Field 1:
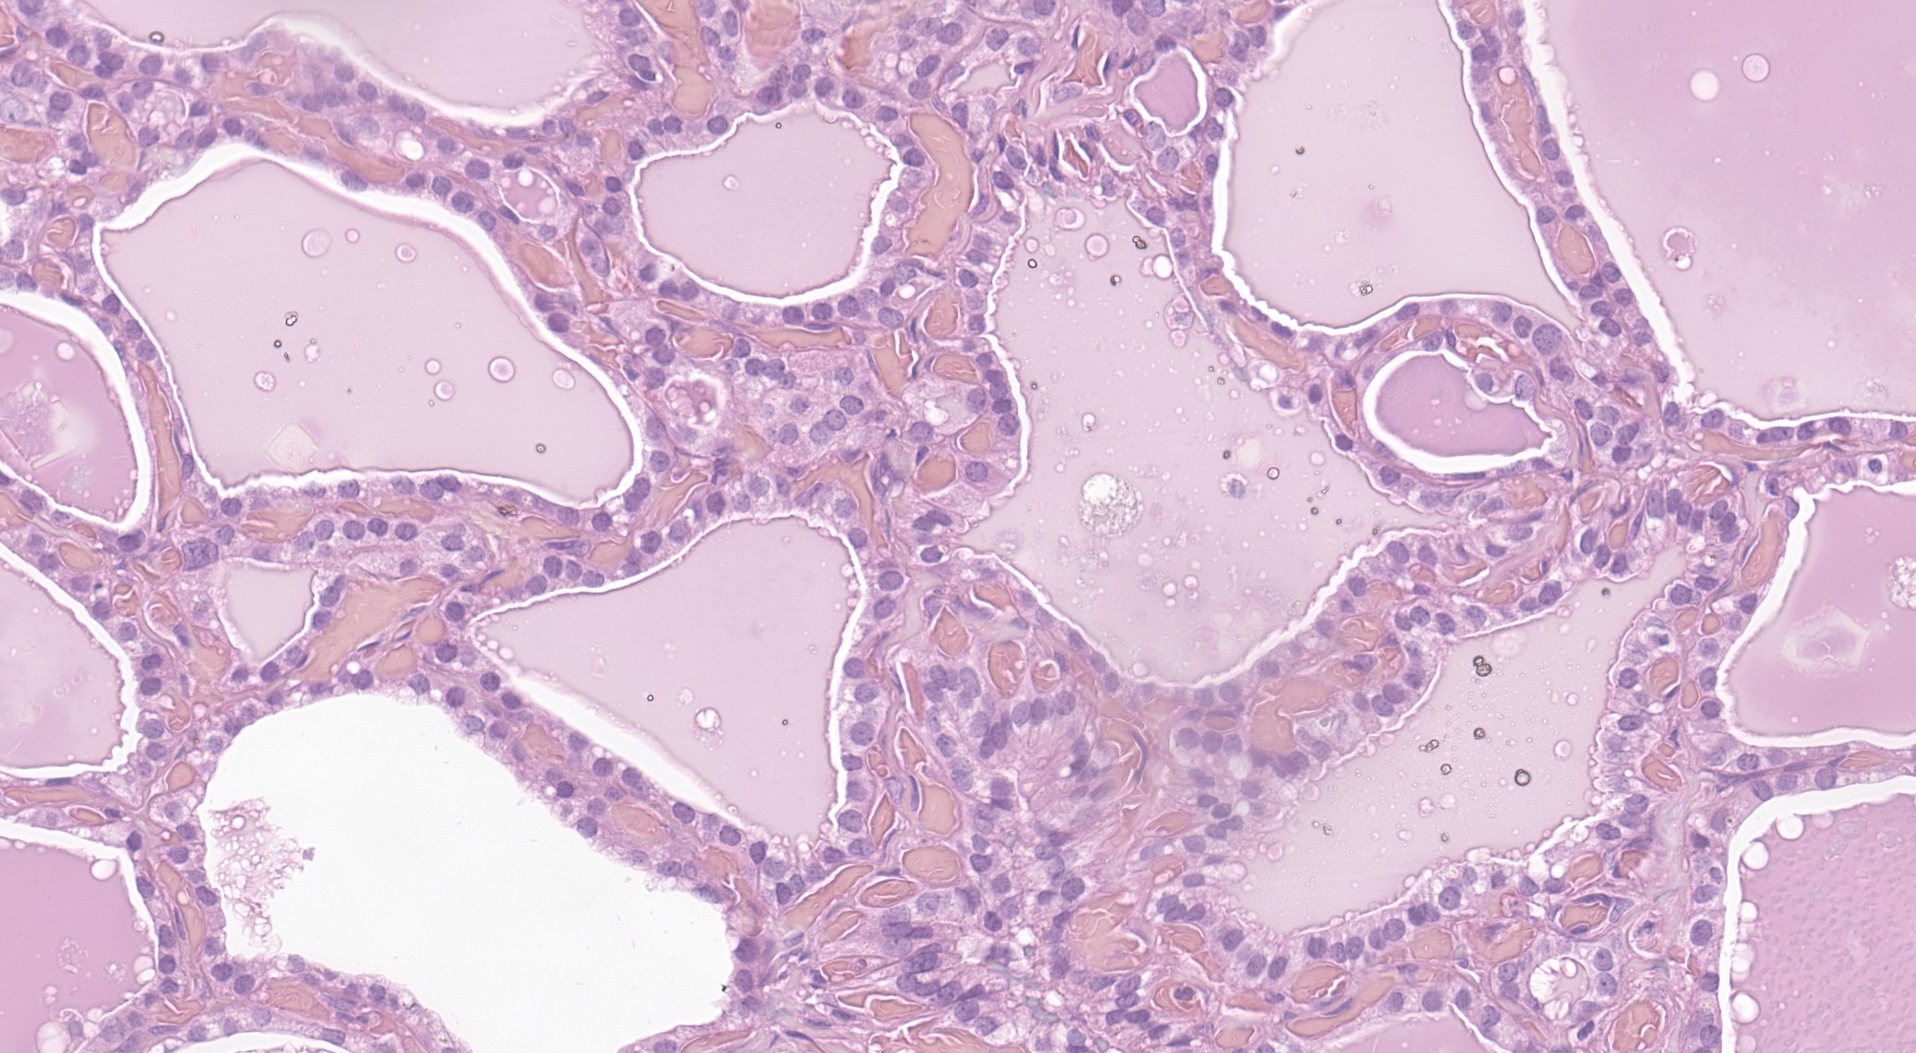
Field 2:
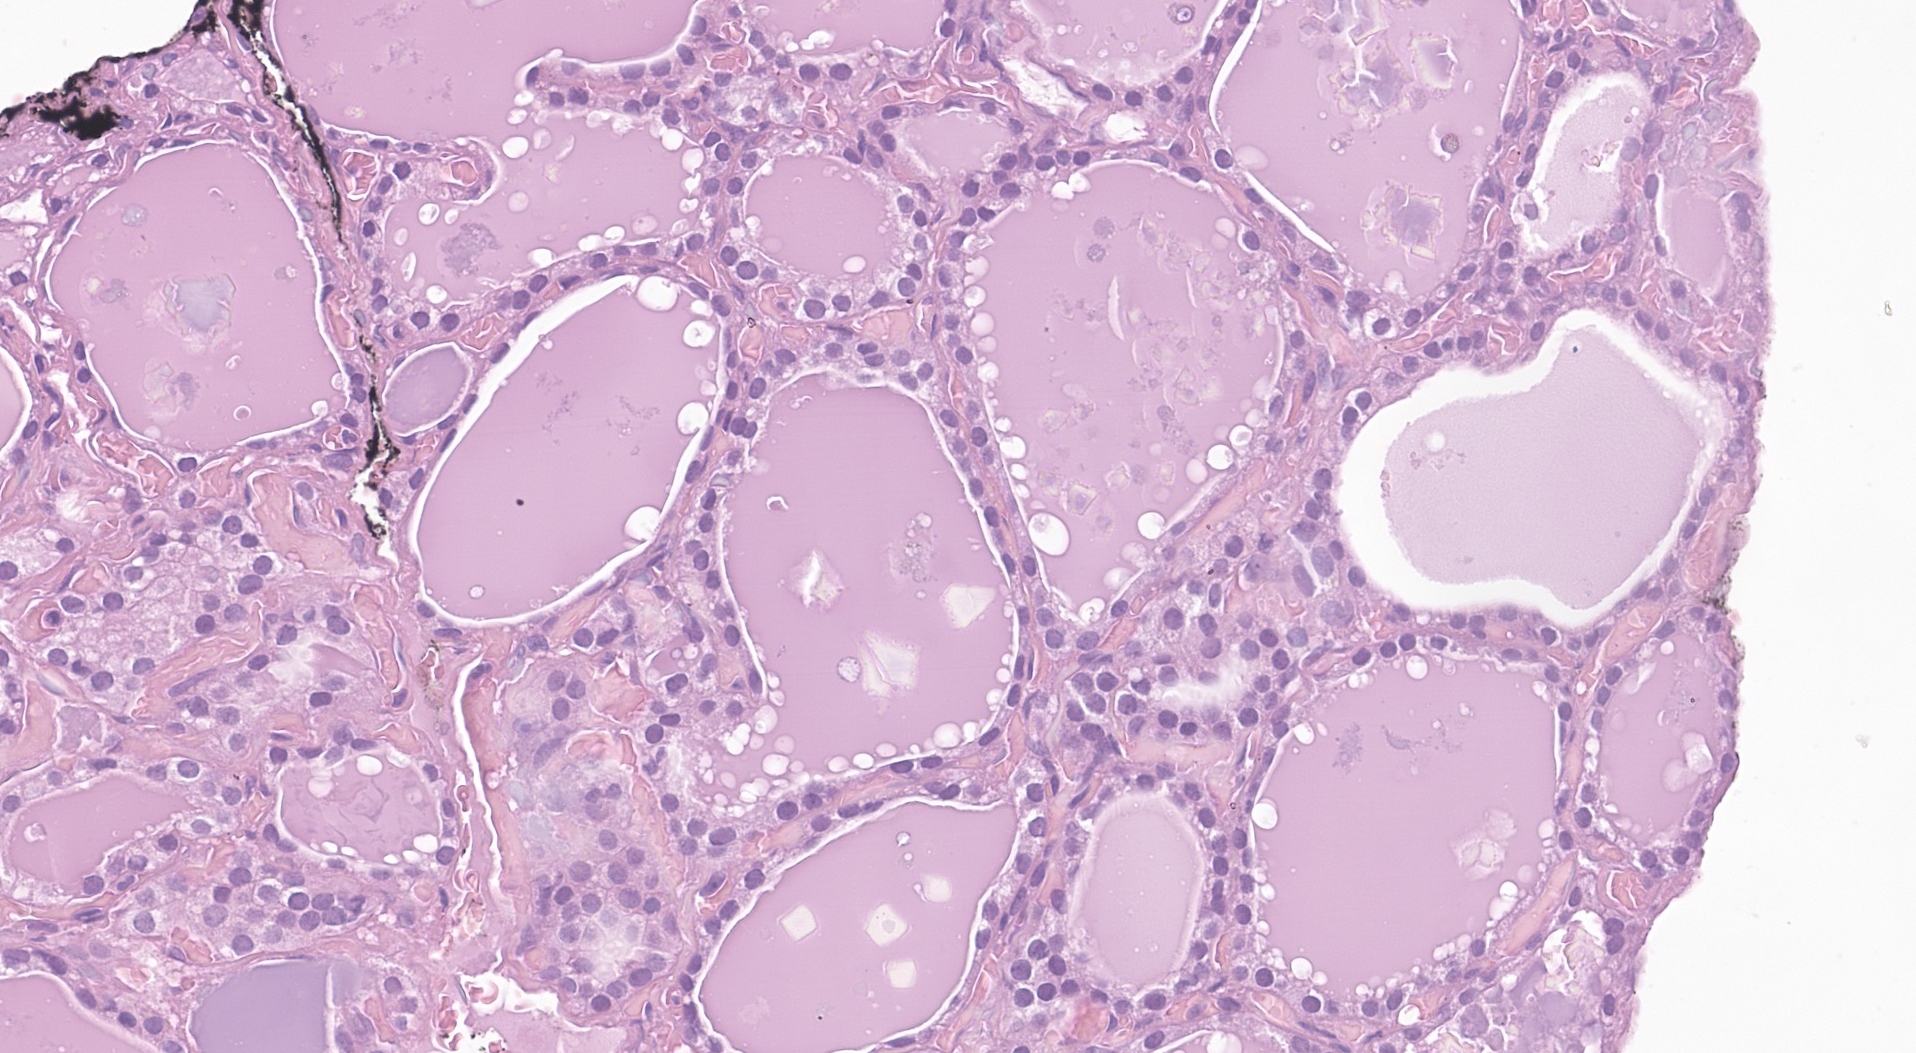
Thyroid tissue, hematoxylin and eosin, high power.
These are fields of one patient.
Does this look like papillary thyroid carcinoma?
No. There are no features of papillary thyroid carcinoma.